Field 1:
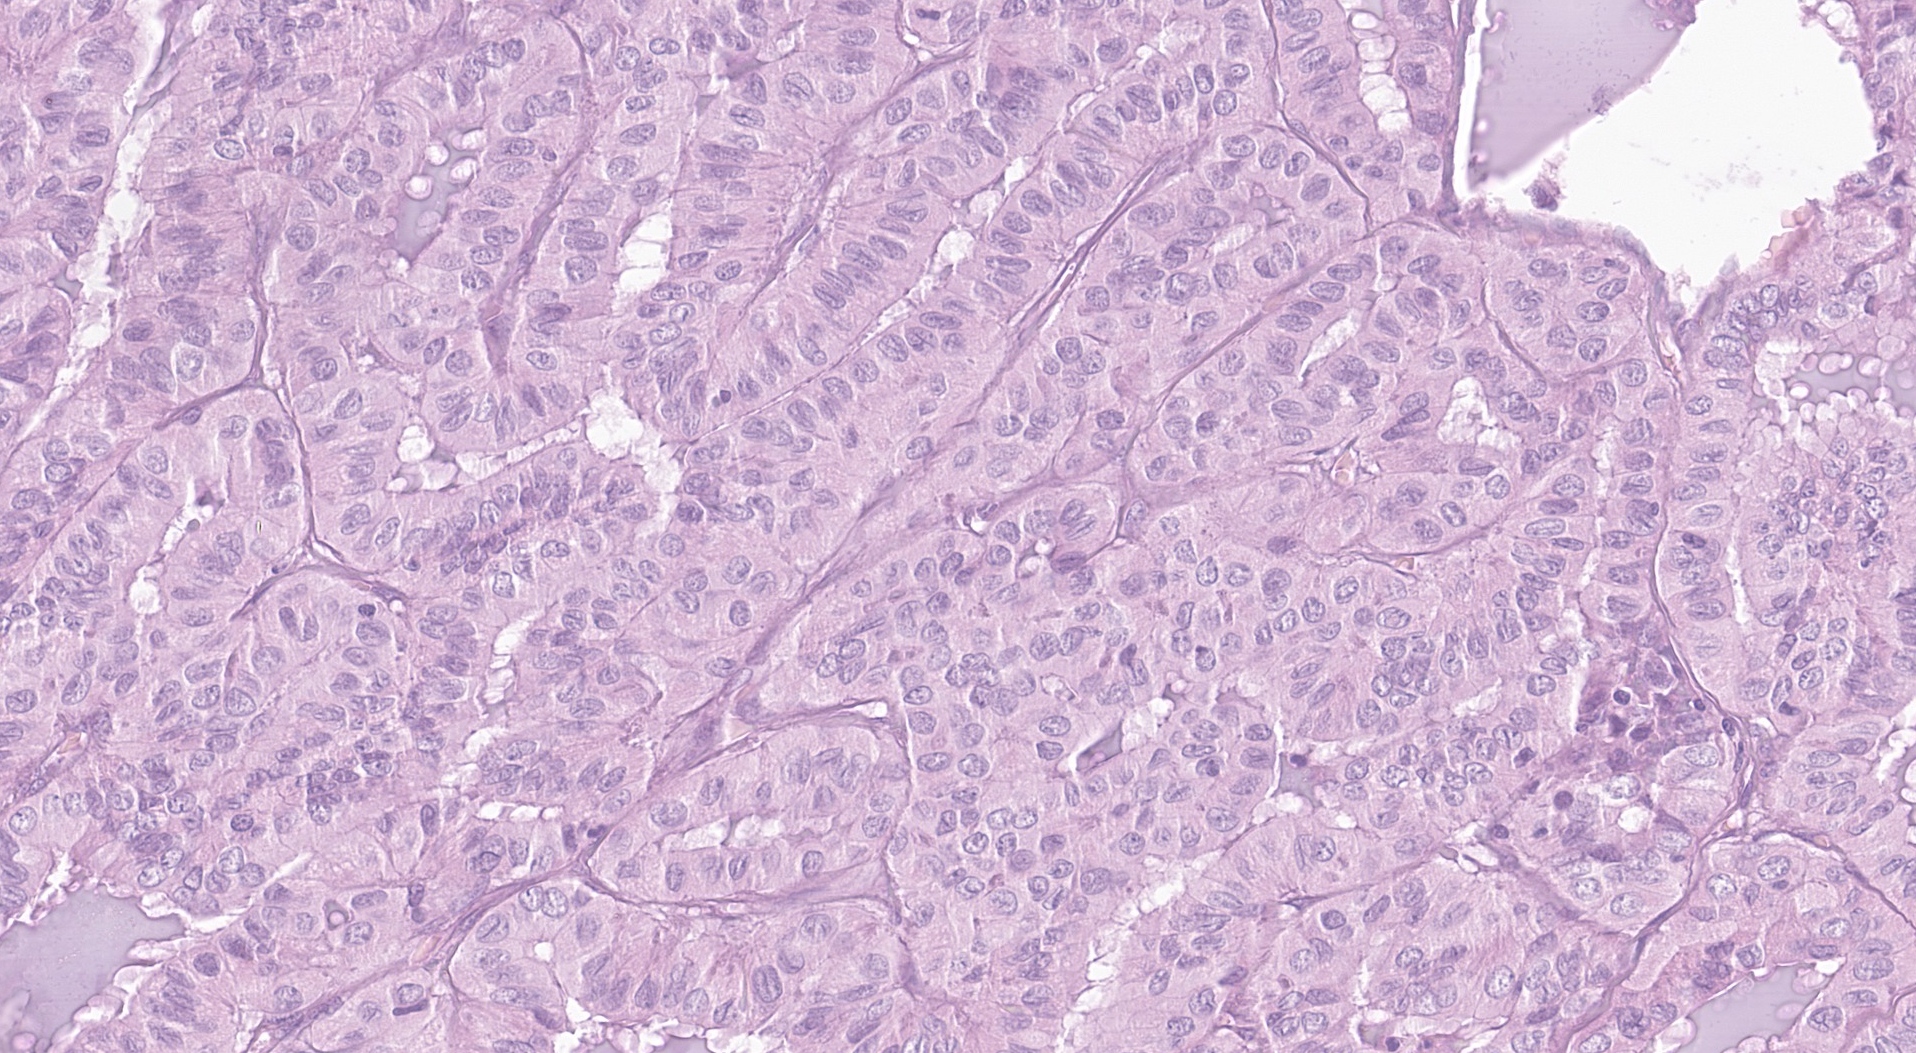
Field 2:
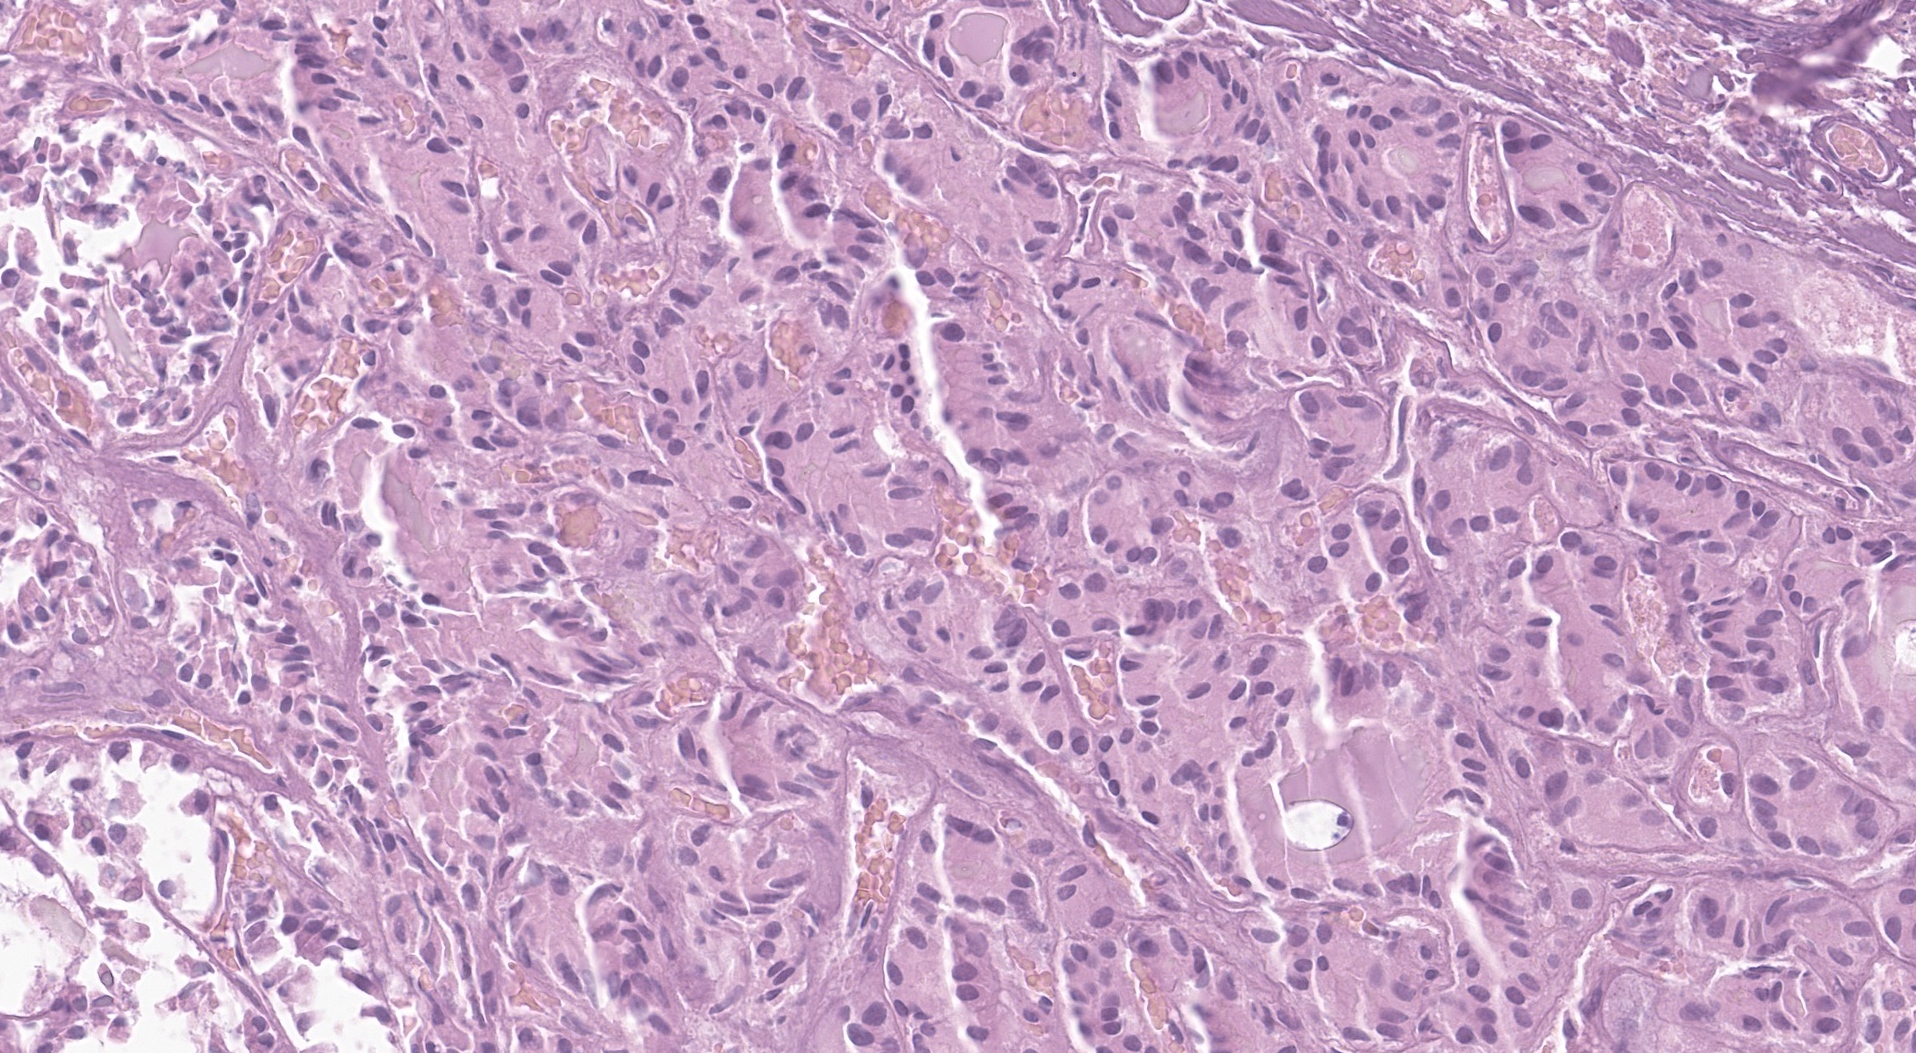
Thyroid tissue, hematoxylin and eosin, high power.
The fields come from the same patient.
Field 1: features of papillary thyroid carcinoma.
Field 2: no features of papillary thyroid carcinoma.